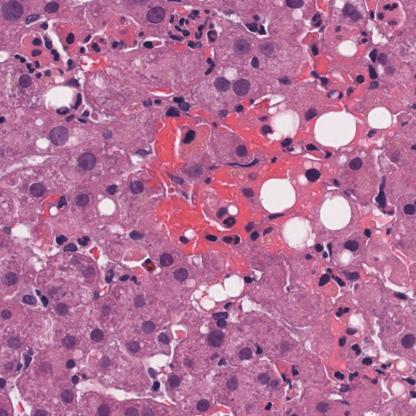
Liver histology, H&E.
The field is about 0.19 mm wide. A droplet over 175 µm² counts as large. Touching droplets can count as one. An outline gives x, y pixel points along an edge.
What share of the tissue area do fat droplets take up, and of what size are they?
About 5%.
A mix of large and small droplets: 3 large fat droplets (about 1.8% of the tissue) and about 45 small fat droplets.
The large fat droplets:
(266, 180) (260, 193) (260, 202) (263, 208) (268, 210) (279, 210) (289, 206) (295, 200) (297, 192) (294, 185) (289, 180) (282, 178) (270, 178)
(349, 113) (342, 110) (341, 111) (335, 110) (324, 112) (316, 122) (316, 137) (318, 140) (326, 146) (327, 145) (335, 145) (336, 146) (353, 138) (356, 133) (357, 124) (355, 119)
(337, 195) (329, 198) (323, 205) (321, 211) (323, 222) (327, 227) (332, 229) (343, 227) (351, 220) (351, 211) (347, 201) (343, 197)